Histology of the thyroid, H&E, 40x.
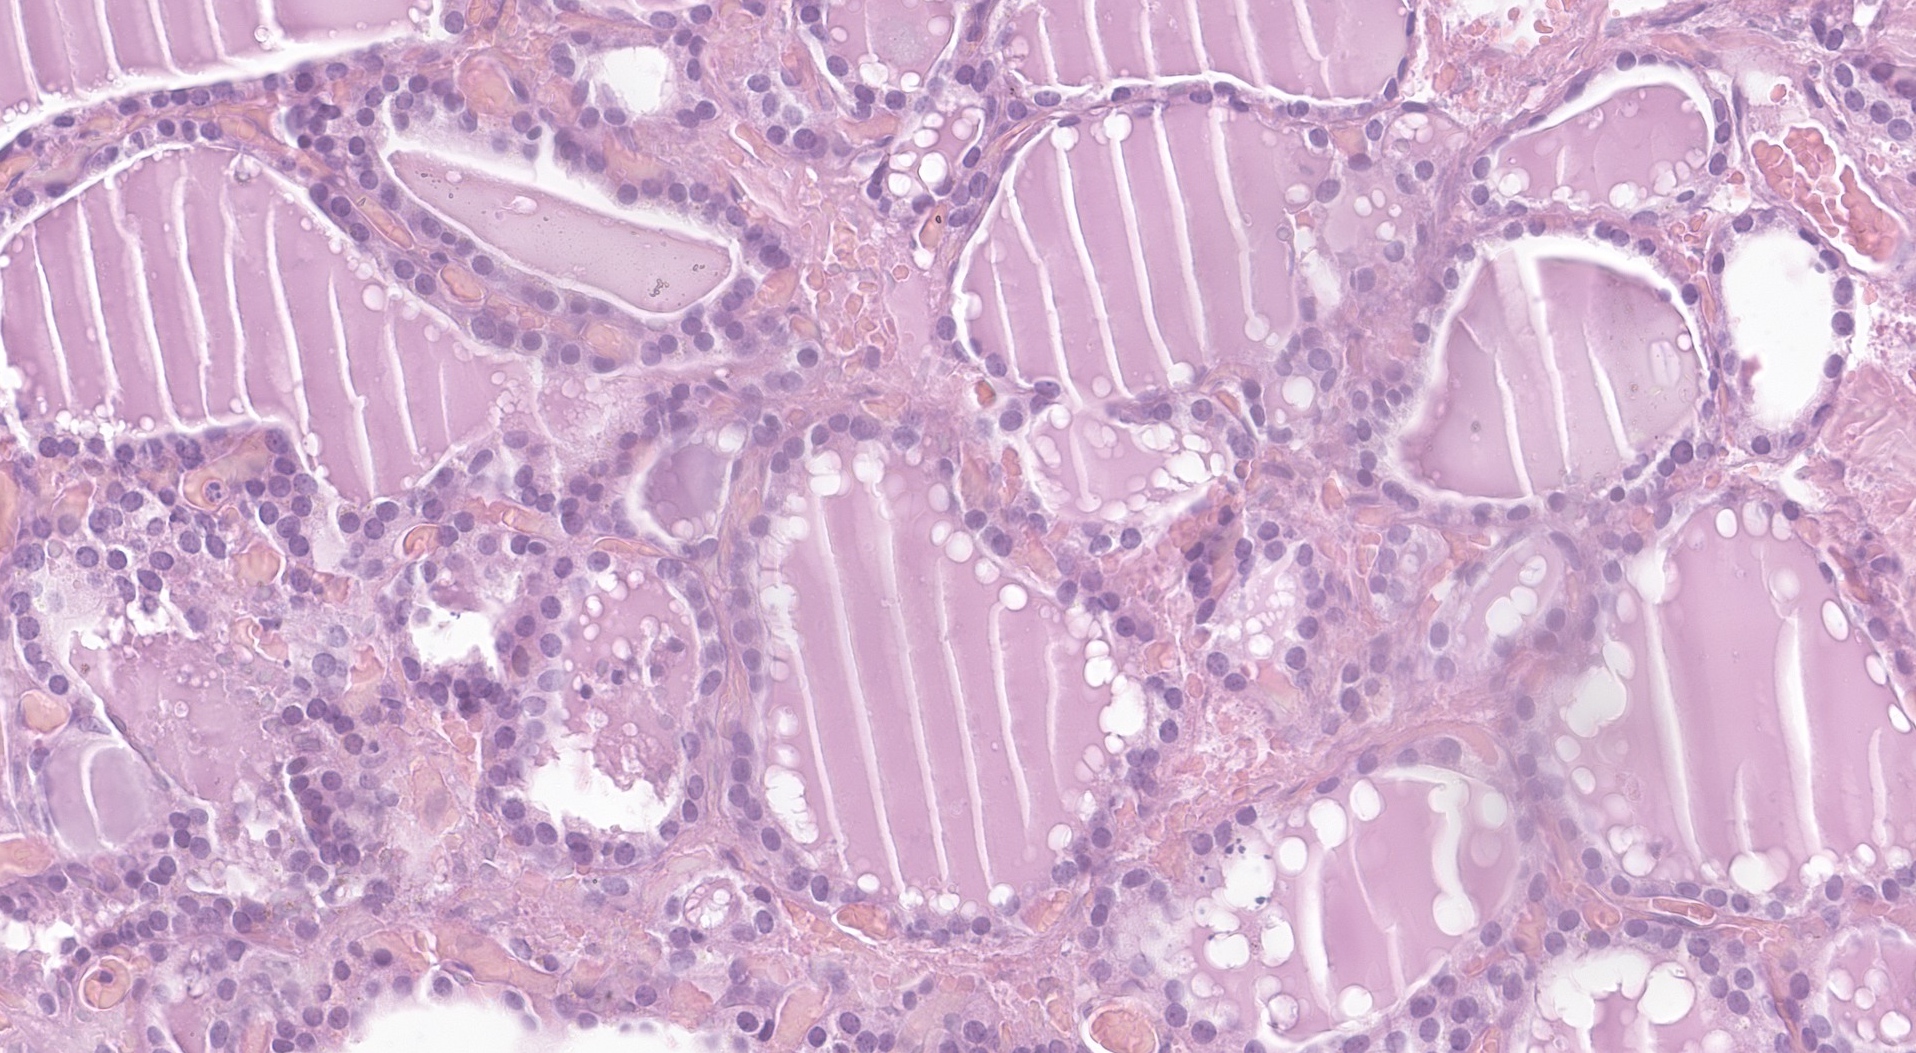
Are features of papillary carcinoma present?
No. Features of papillary thyroid carcinoma are not seen.